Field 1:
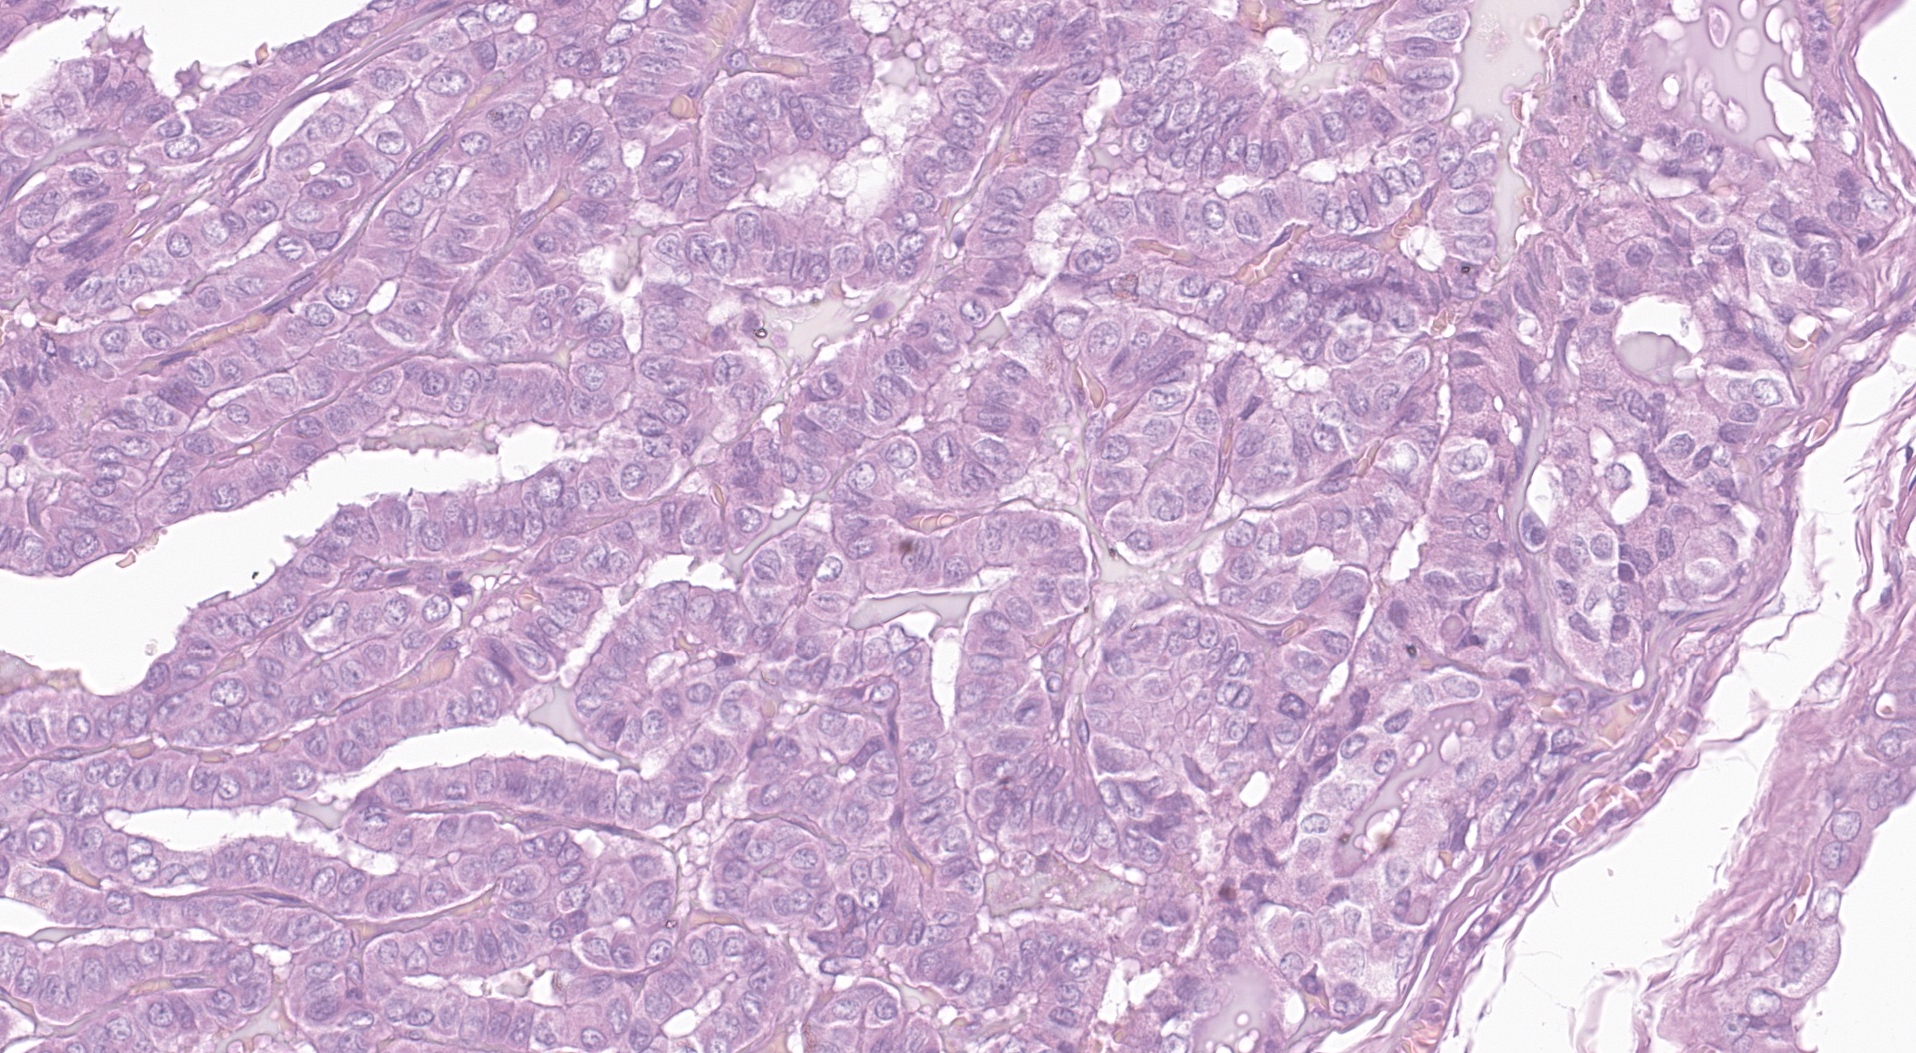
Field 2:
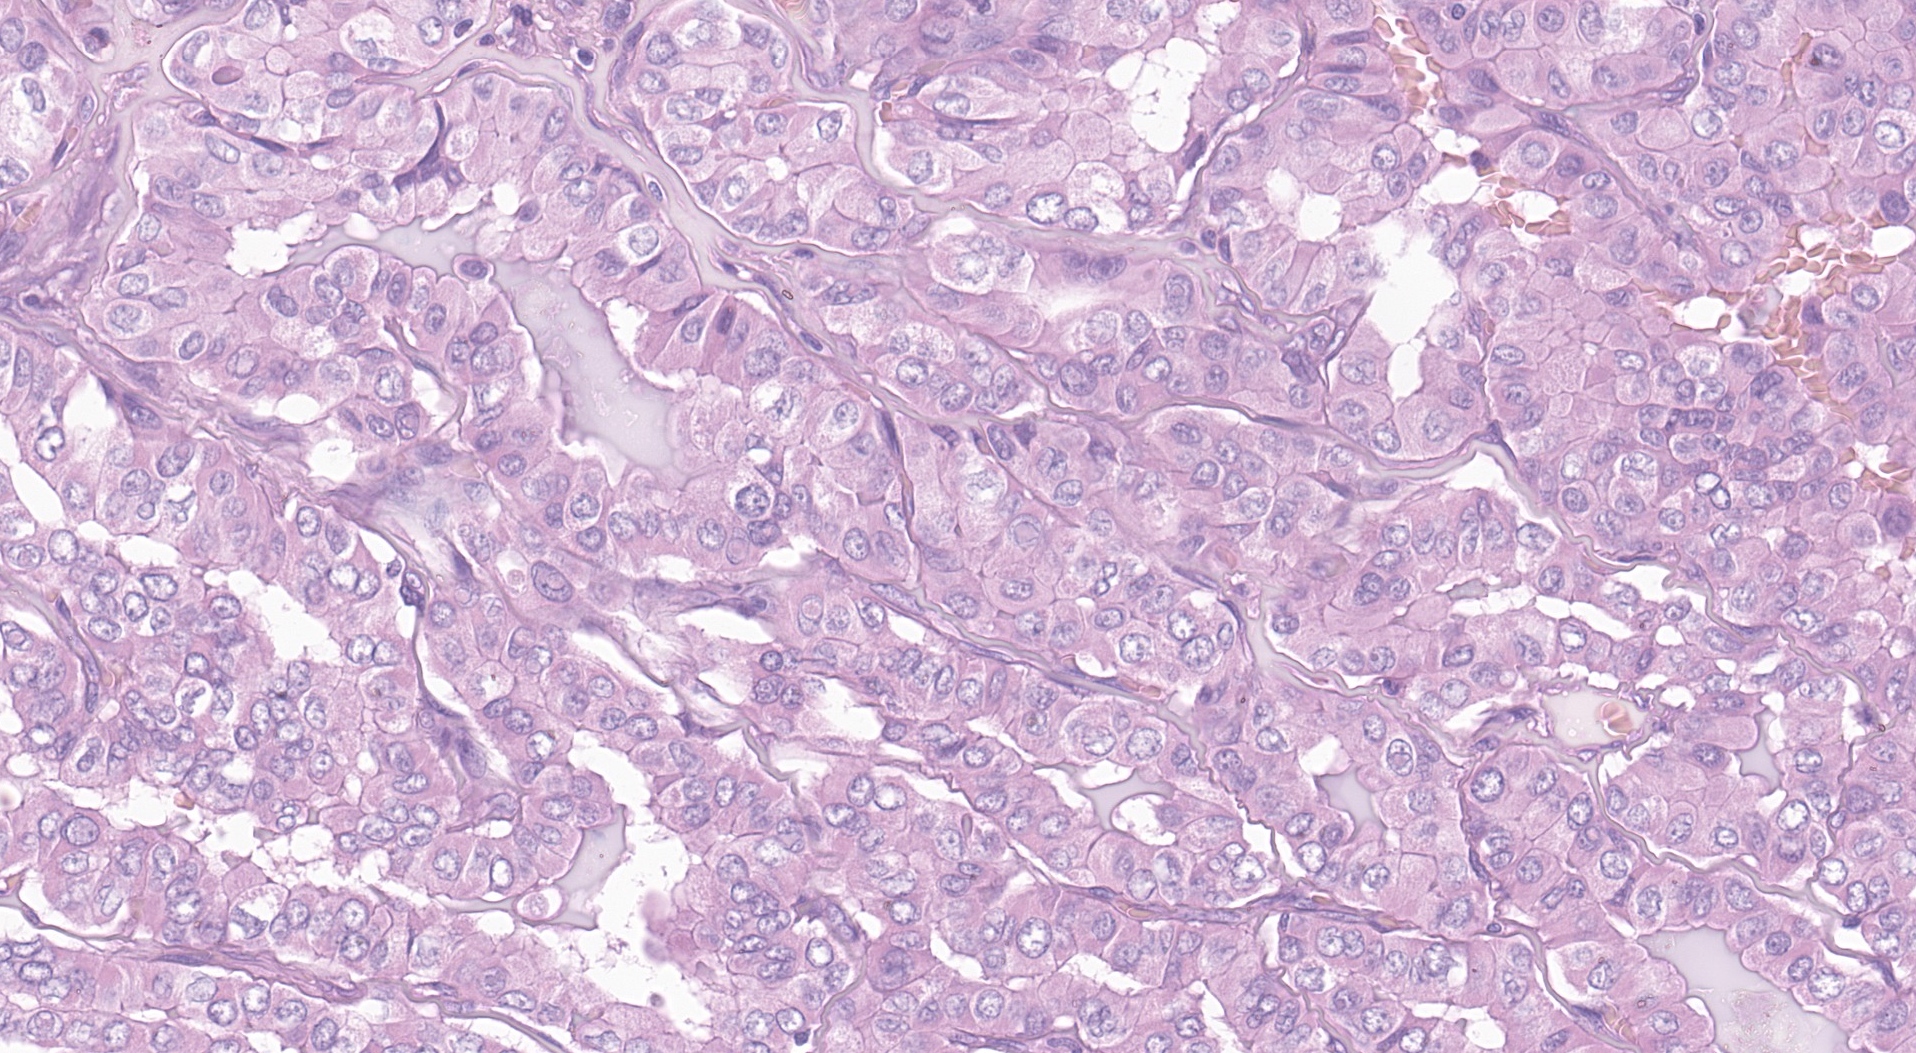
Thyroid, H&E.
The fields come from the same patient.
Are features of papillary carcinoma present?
Yes. The findings are consistent with papillary carcinoma of the thyroid.